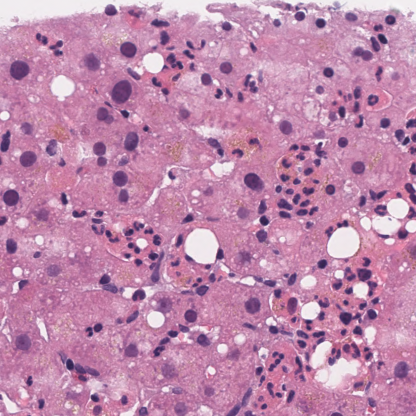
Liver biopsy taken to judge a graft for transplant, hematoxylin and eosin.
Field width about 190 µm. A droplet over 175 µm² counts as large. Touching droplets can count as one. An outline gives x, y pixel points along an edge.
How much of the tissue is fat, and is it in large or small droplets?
About 3%.
Mostly small droplets by area: 1 large droplet (about 0.5% of the tissue) and about 25 small droplets.
The large droplet:
(192, 230) (192, 232) (186, 242) (185, 250) (187, 253) (194, 257) (197, 260) (213, 262) (216, 257) (216, 246) (217, 245) (217, 237) (210, 228) (205, 226) (202, 226) (201, 228)